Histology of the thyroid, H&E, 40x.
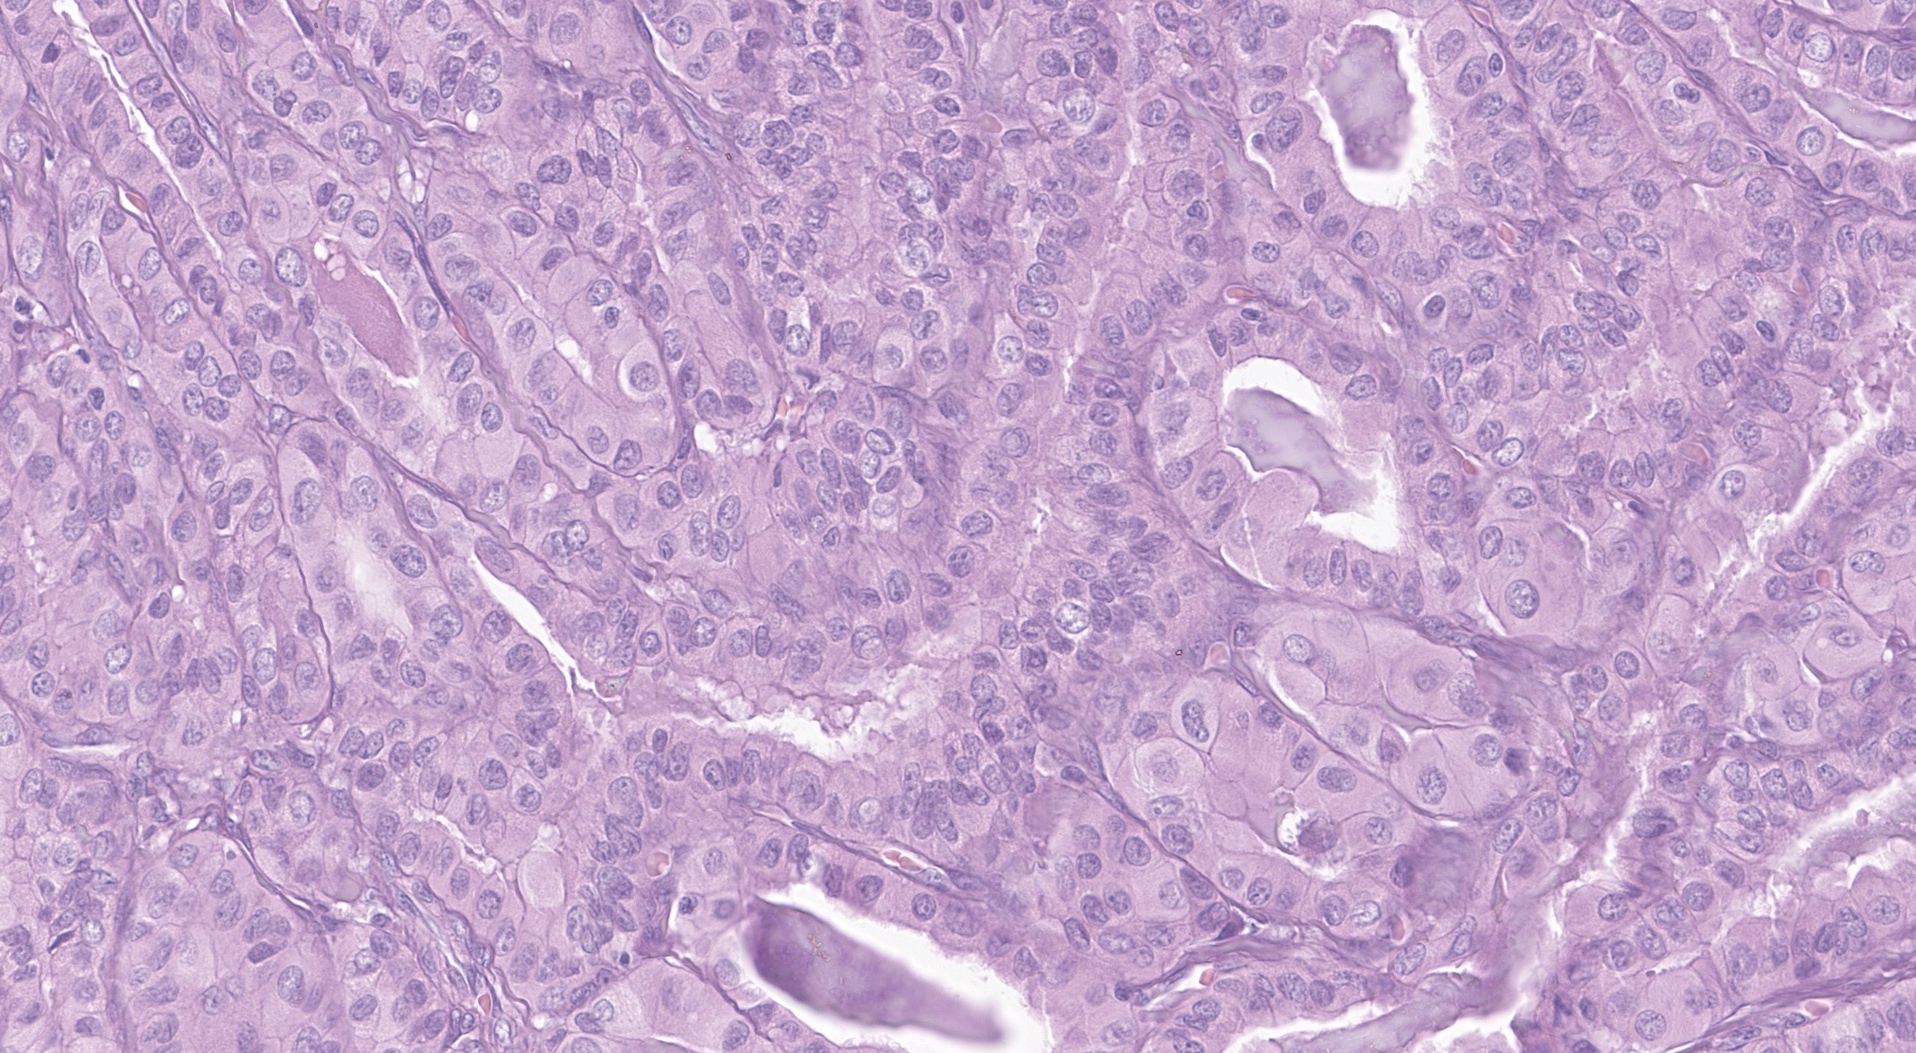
The findings are consistent with papillary carcinoma of the thyroid.